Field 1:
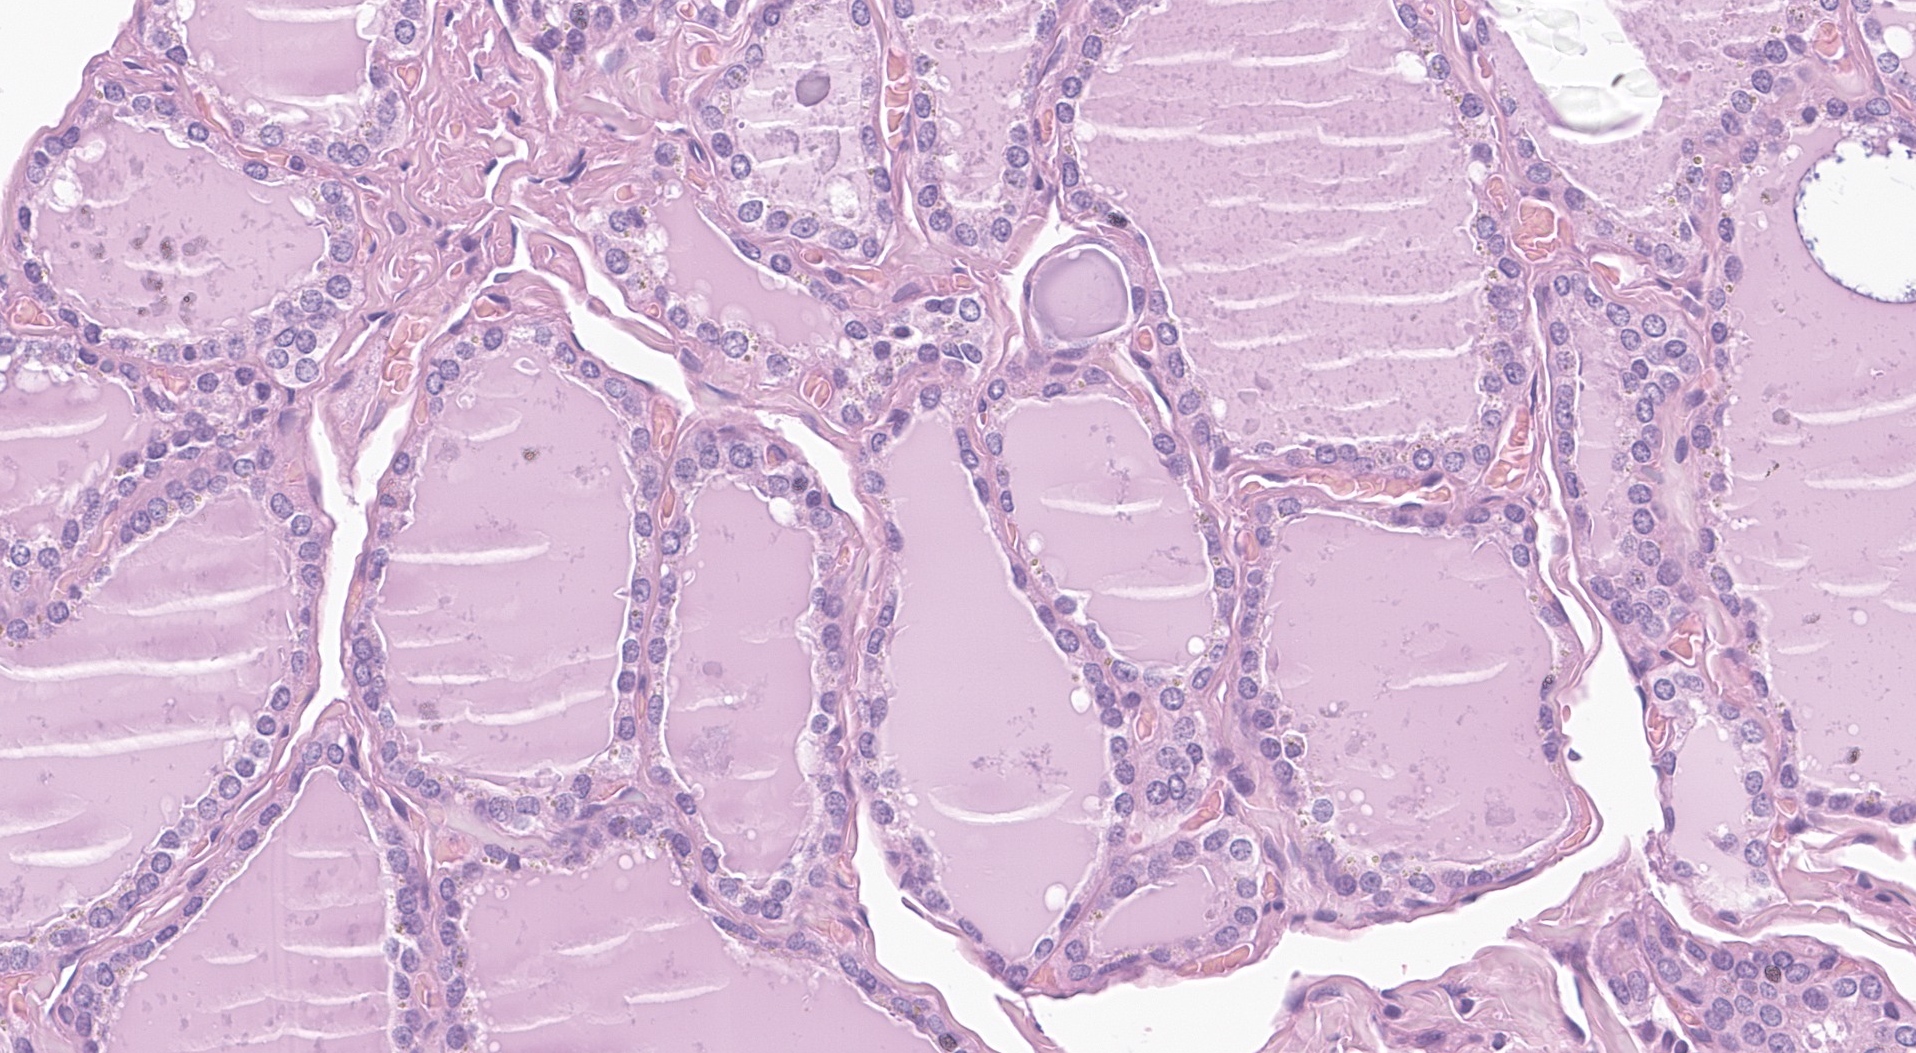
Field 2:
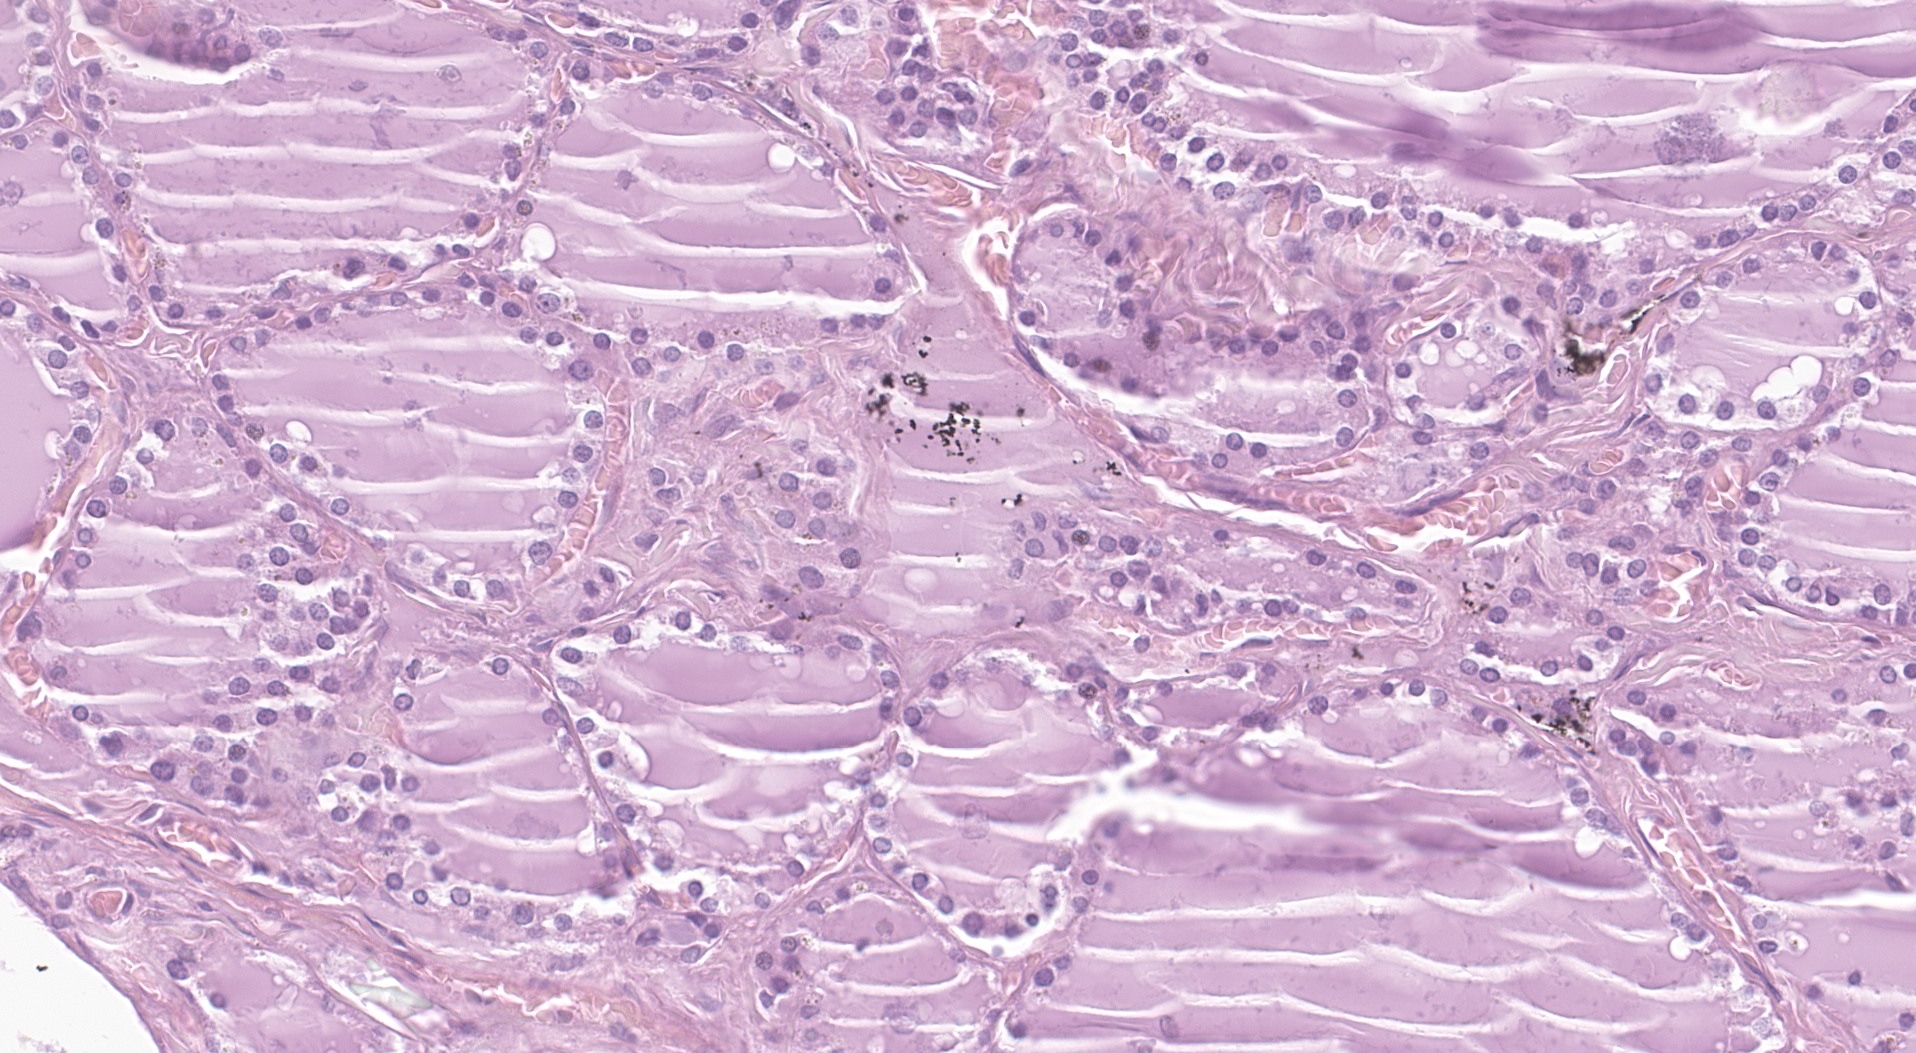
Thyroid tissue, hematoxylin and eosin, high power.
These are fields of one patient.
Field 1: thyroid tissue without features of papillary carcinoma.
Field 2: thyroid tissue without features of papillary carcinoma.